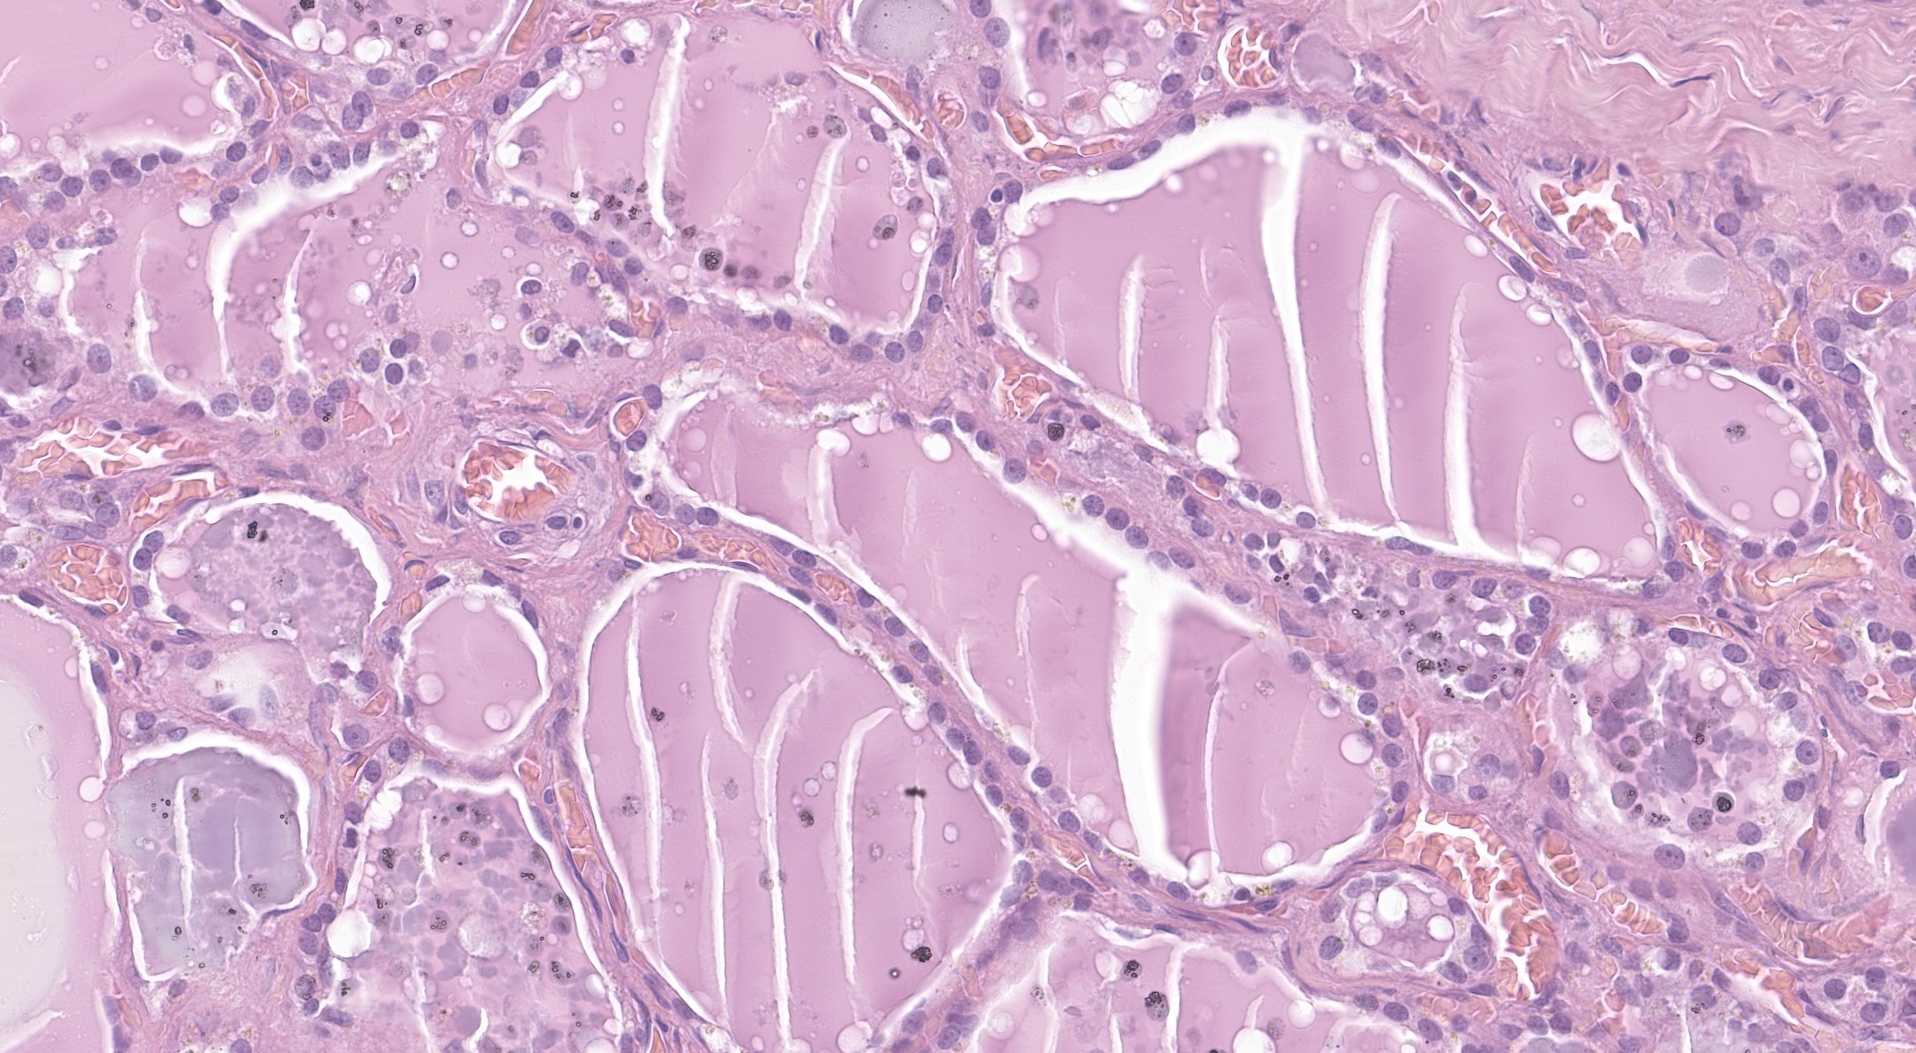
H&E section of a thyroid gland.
This thyroid tissue does not look like papillary carcinoma.